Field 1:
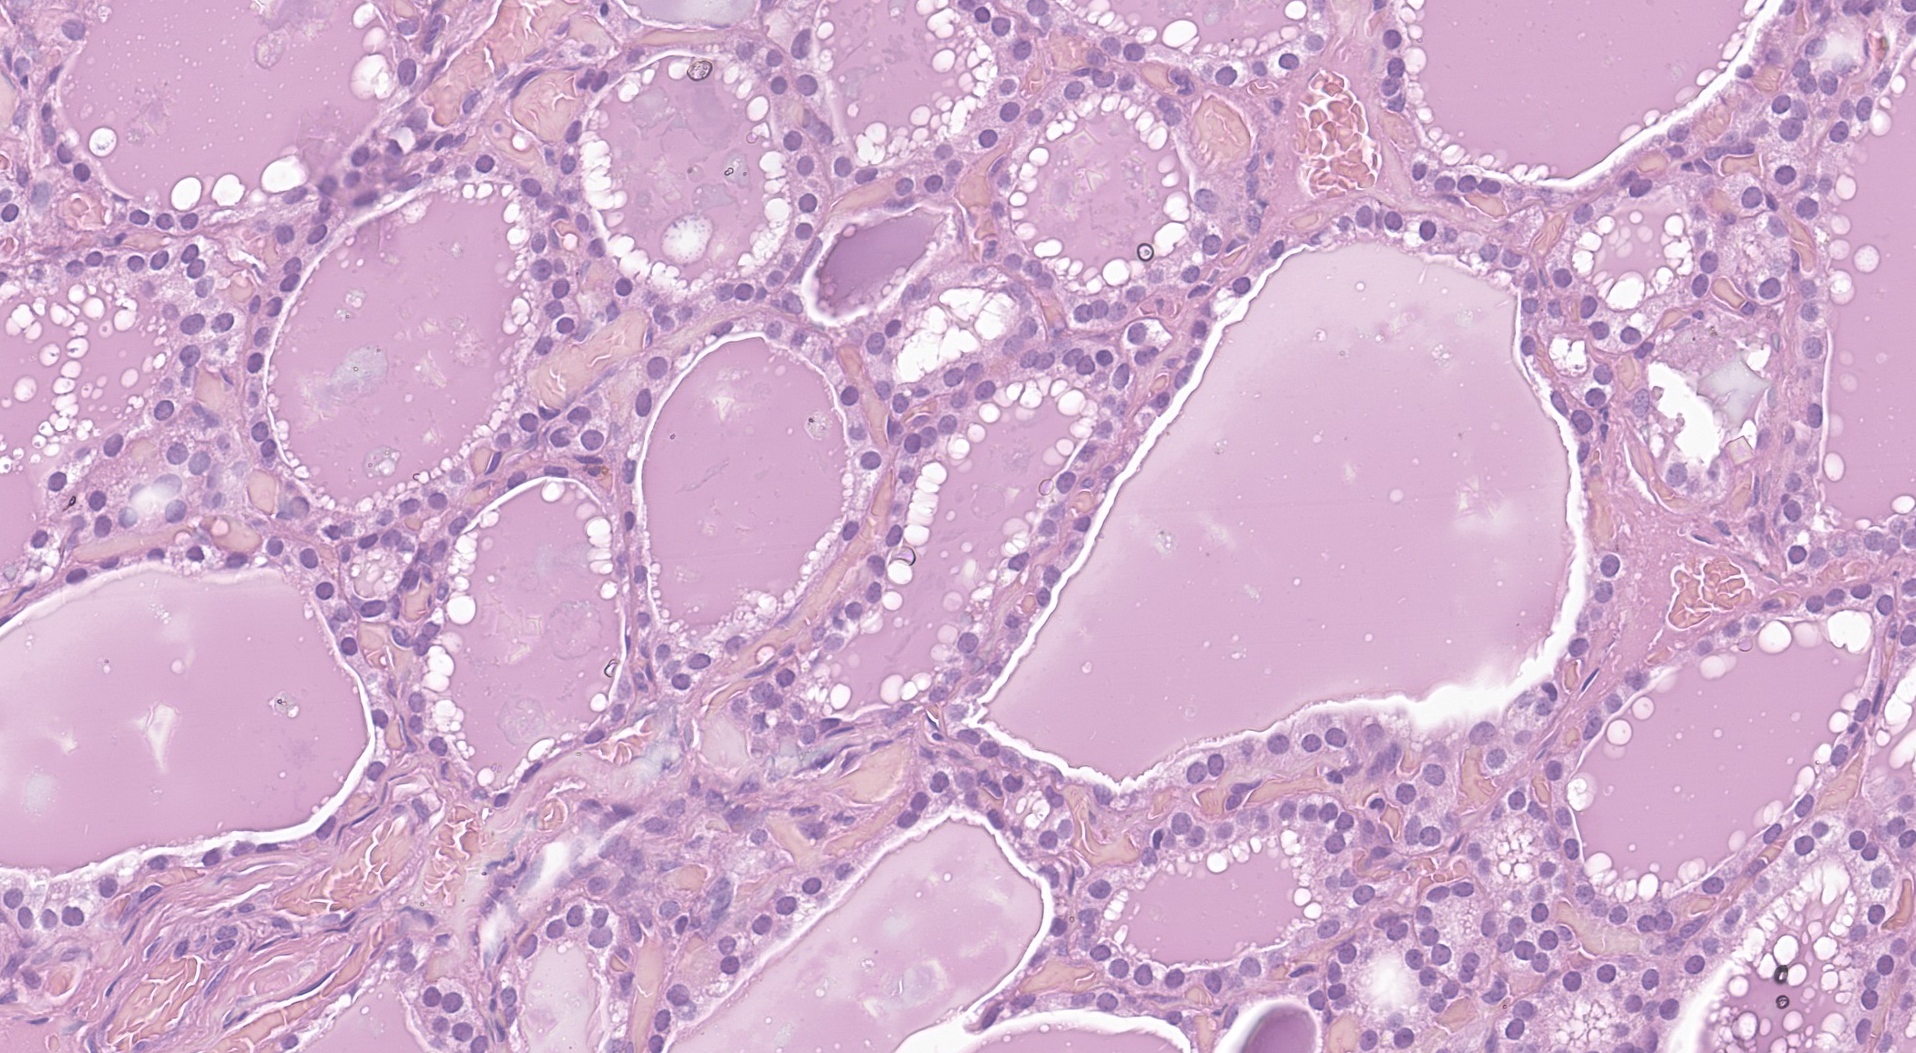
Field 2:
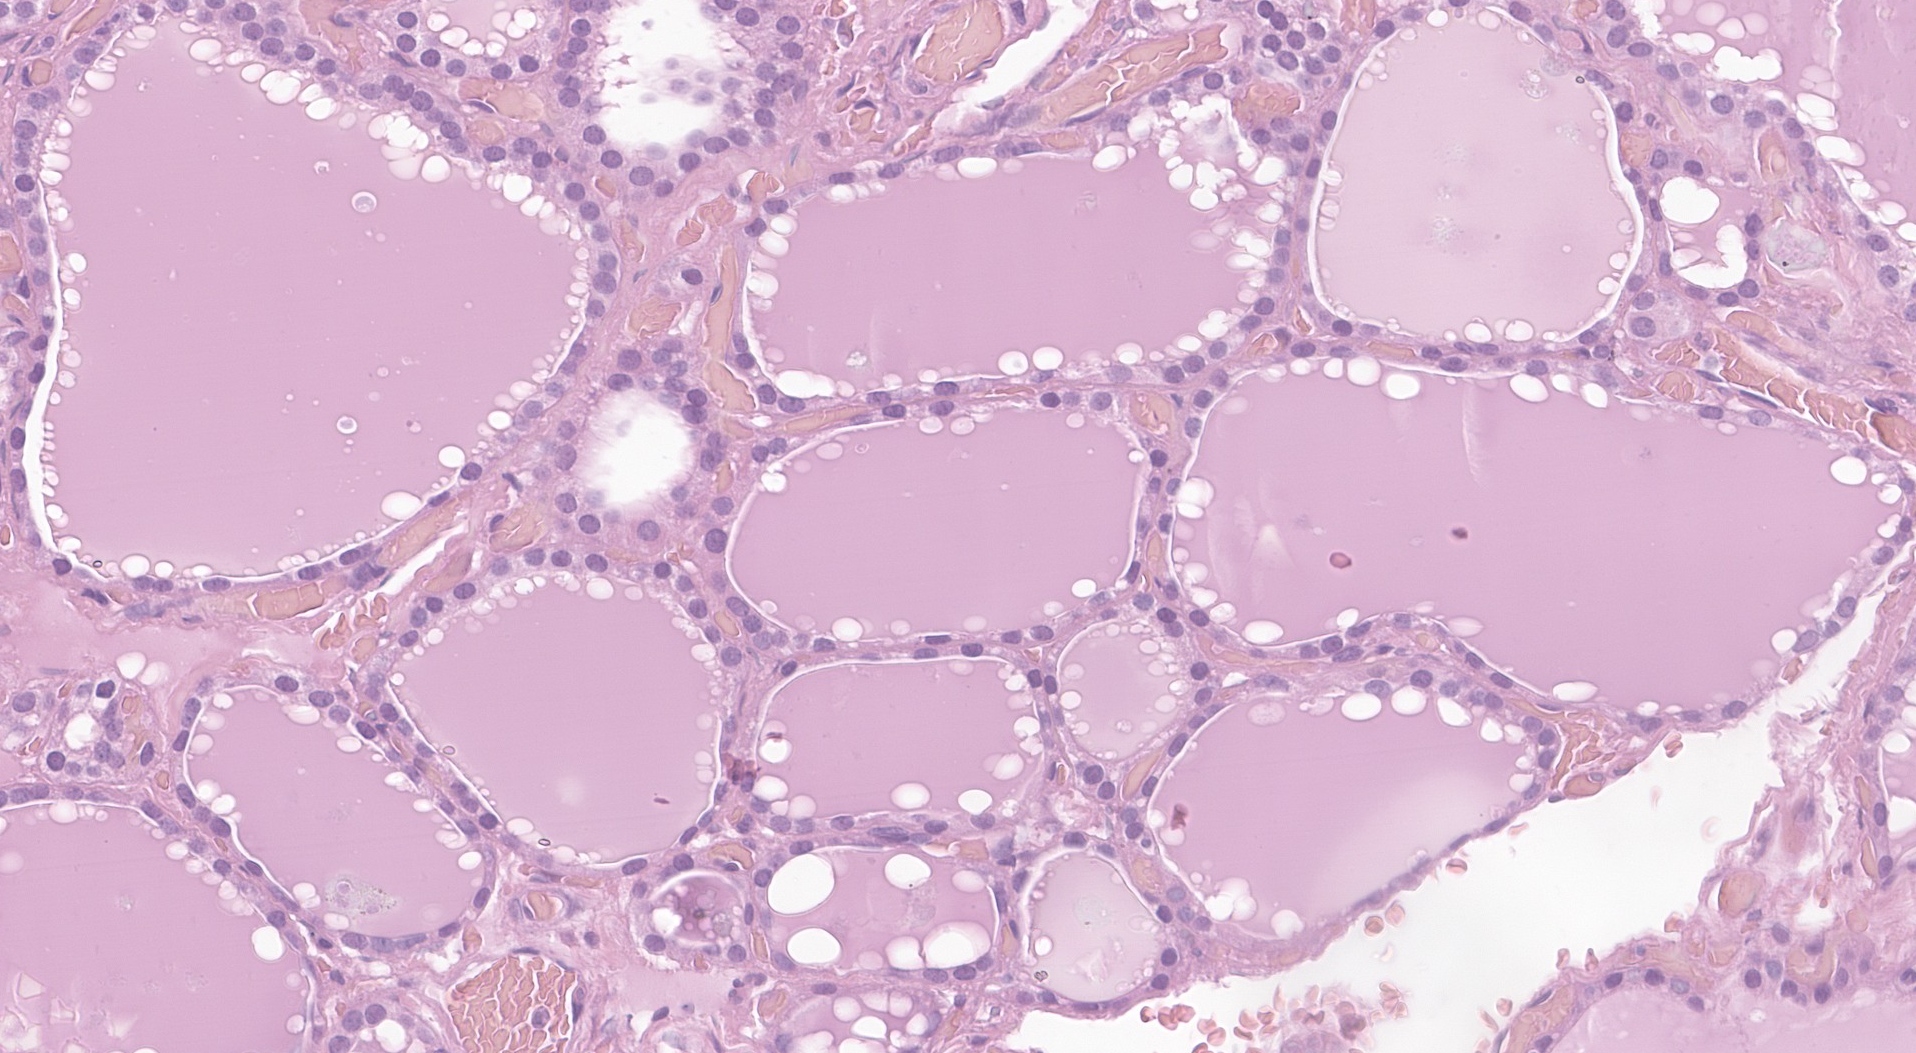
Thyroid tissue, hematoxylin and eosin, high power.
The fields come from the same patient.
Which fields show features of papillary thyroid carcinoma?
None of them.